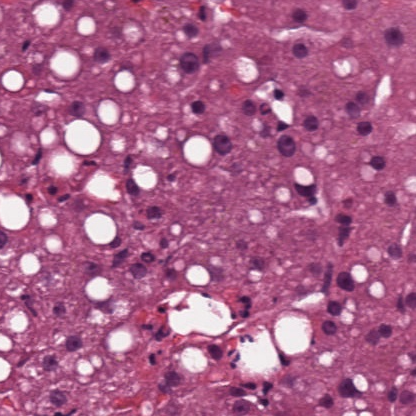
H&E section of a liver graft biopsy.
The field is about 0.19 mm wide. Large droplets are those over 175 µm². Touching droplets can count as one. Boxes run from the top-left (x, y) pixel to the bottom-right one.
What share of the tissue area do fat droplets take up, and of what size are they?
About 11%.
A mix of large and small droplets: 6 large droplets (about 4% of the tissue) and about 60 small droplets.
The large droplets:
(0, 195) to (27, 231)
(64, 120) to (103, 156)
(82, 213) to (118, 244)
(169, 293) to (229, 335)
(238, 336) to (276, 369)
(274, 316) to (309, 351)